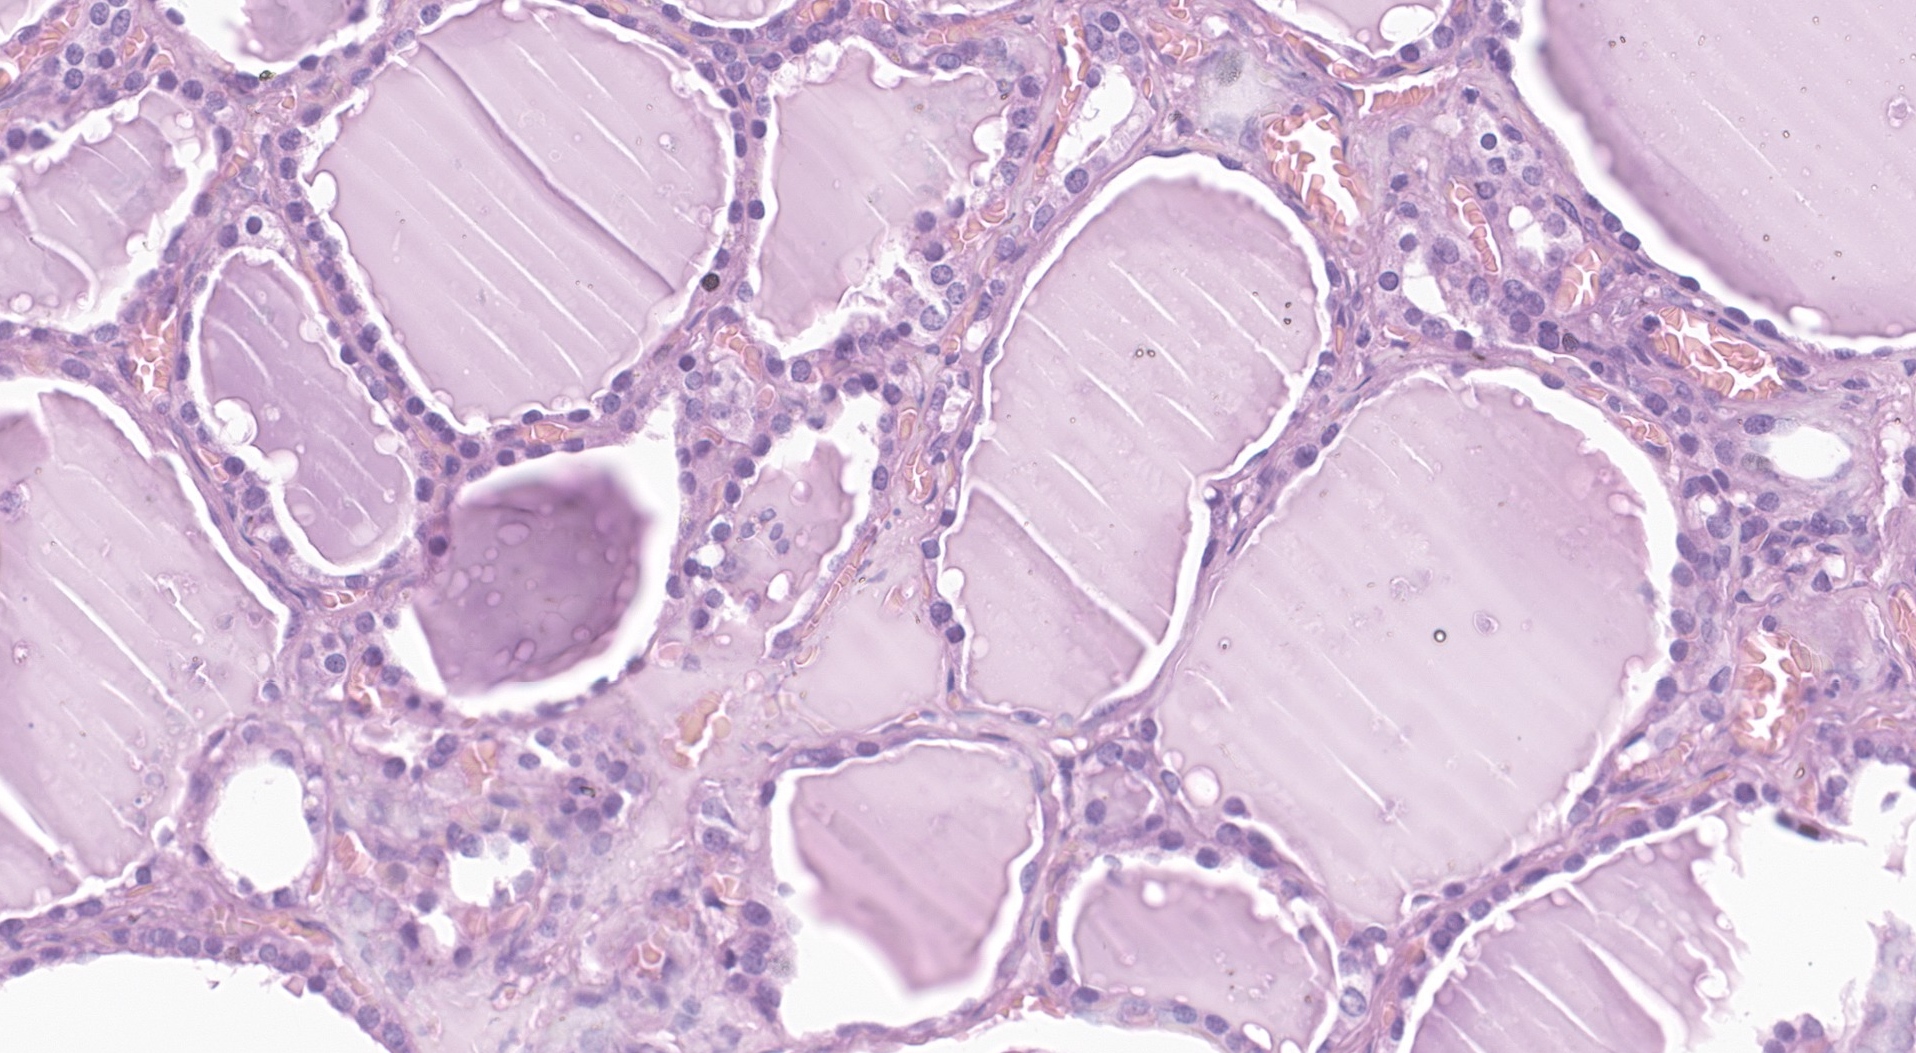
Thyroid, H&E.
This thyroid tissue does not look like papillary carcinoma.